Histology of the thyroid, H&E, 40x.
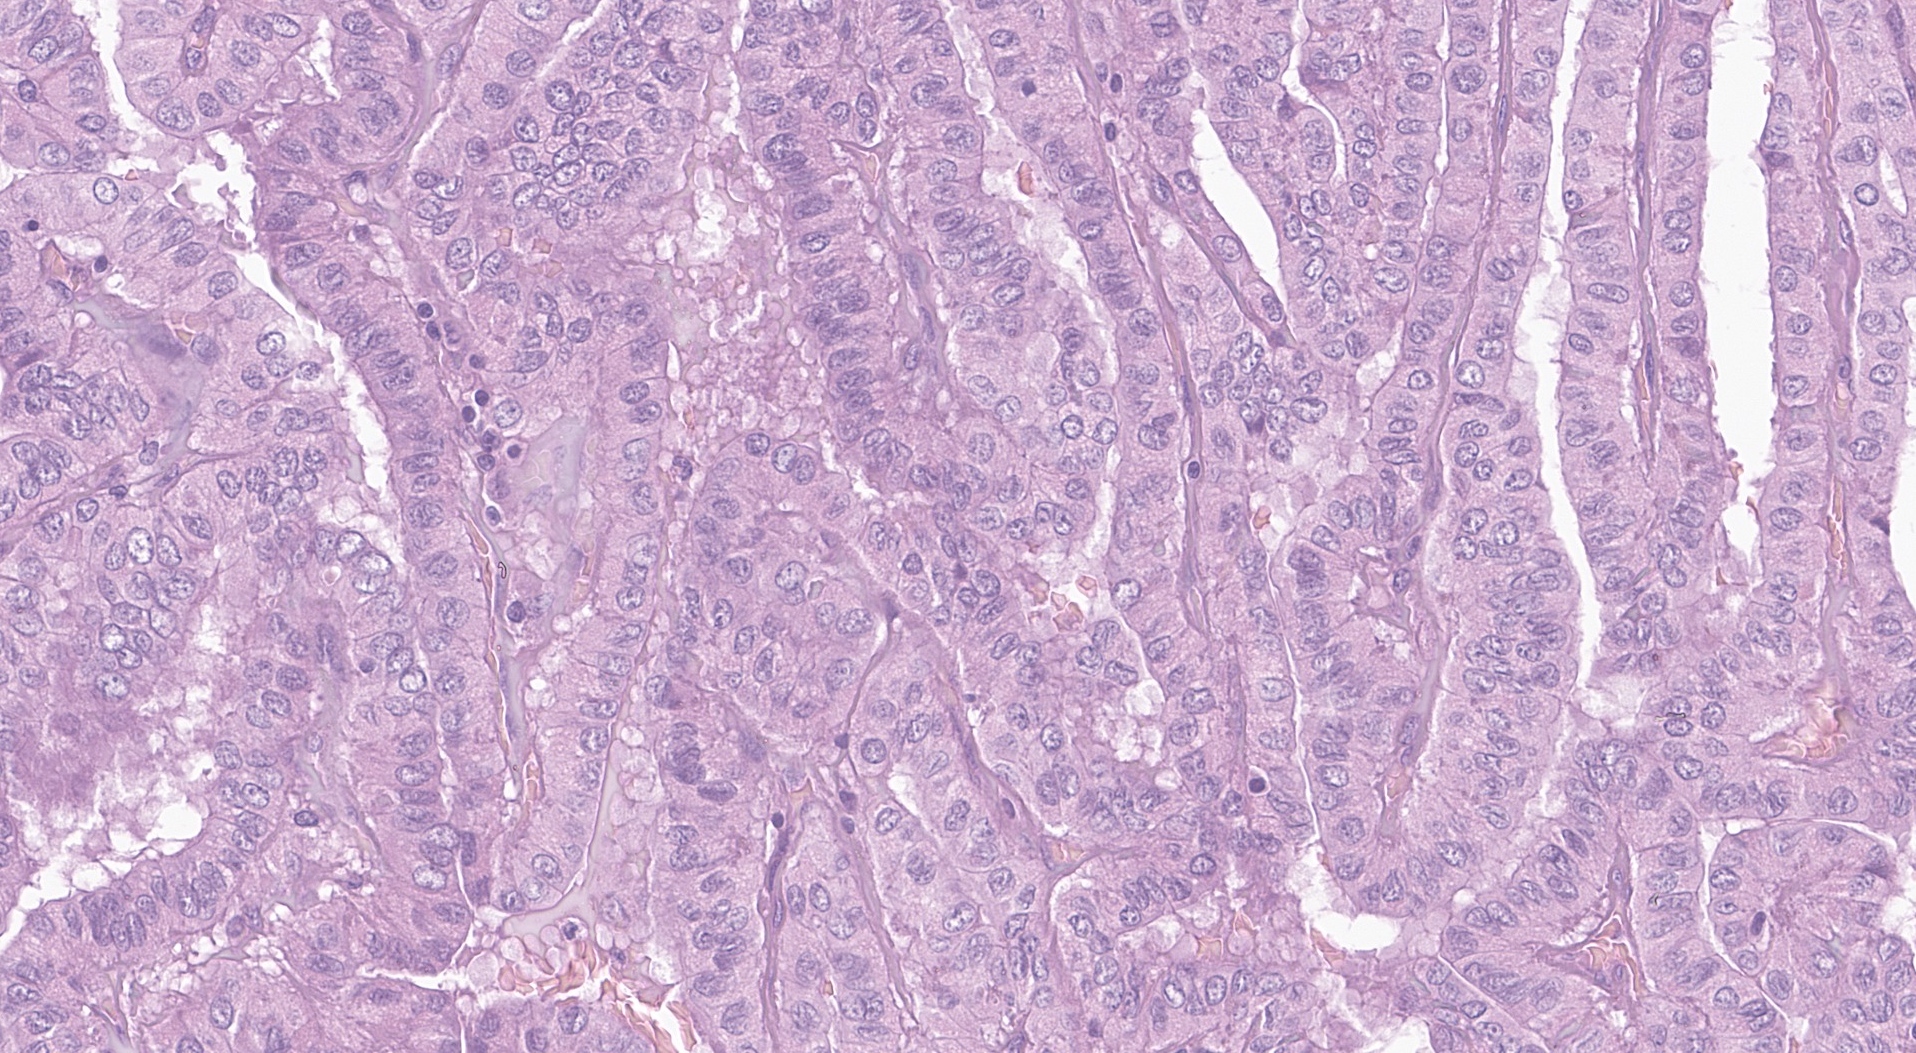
Impression: features of papillary thyroid carcinoma.